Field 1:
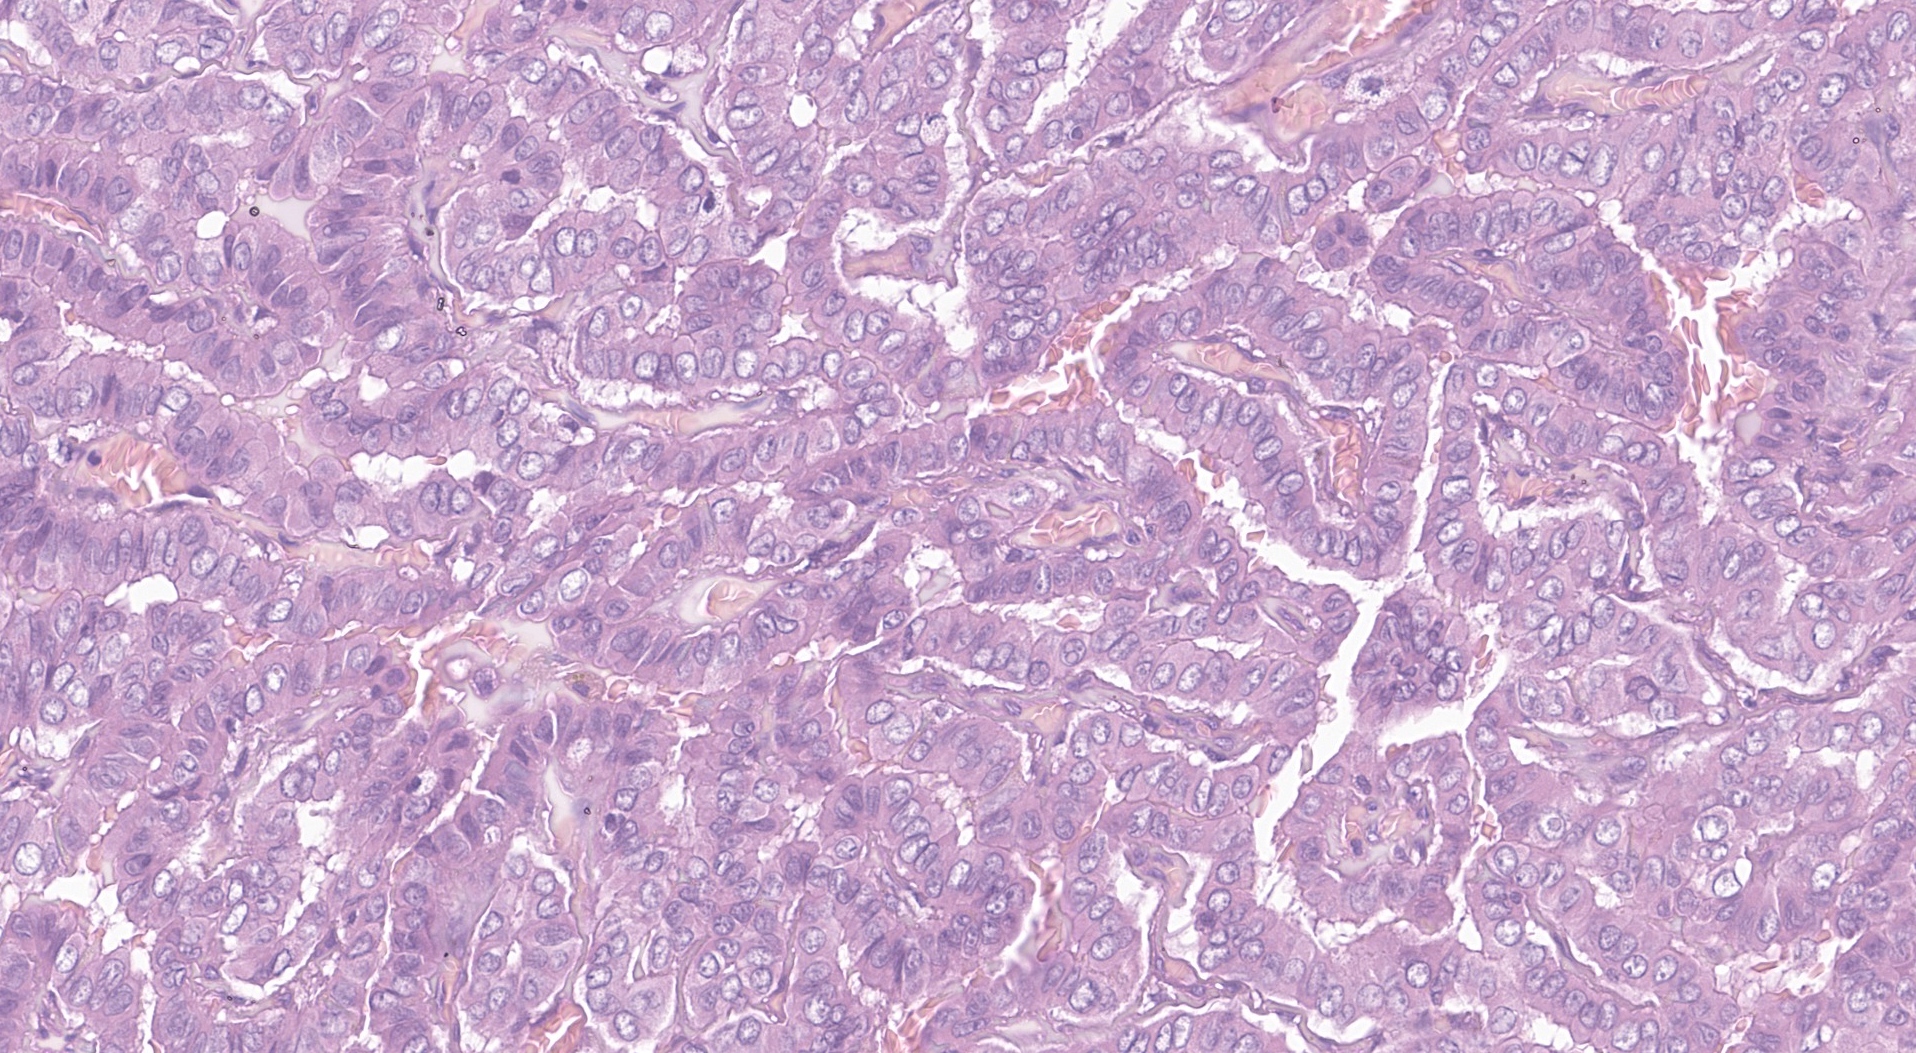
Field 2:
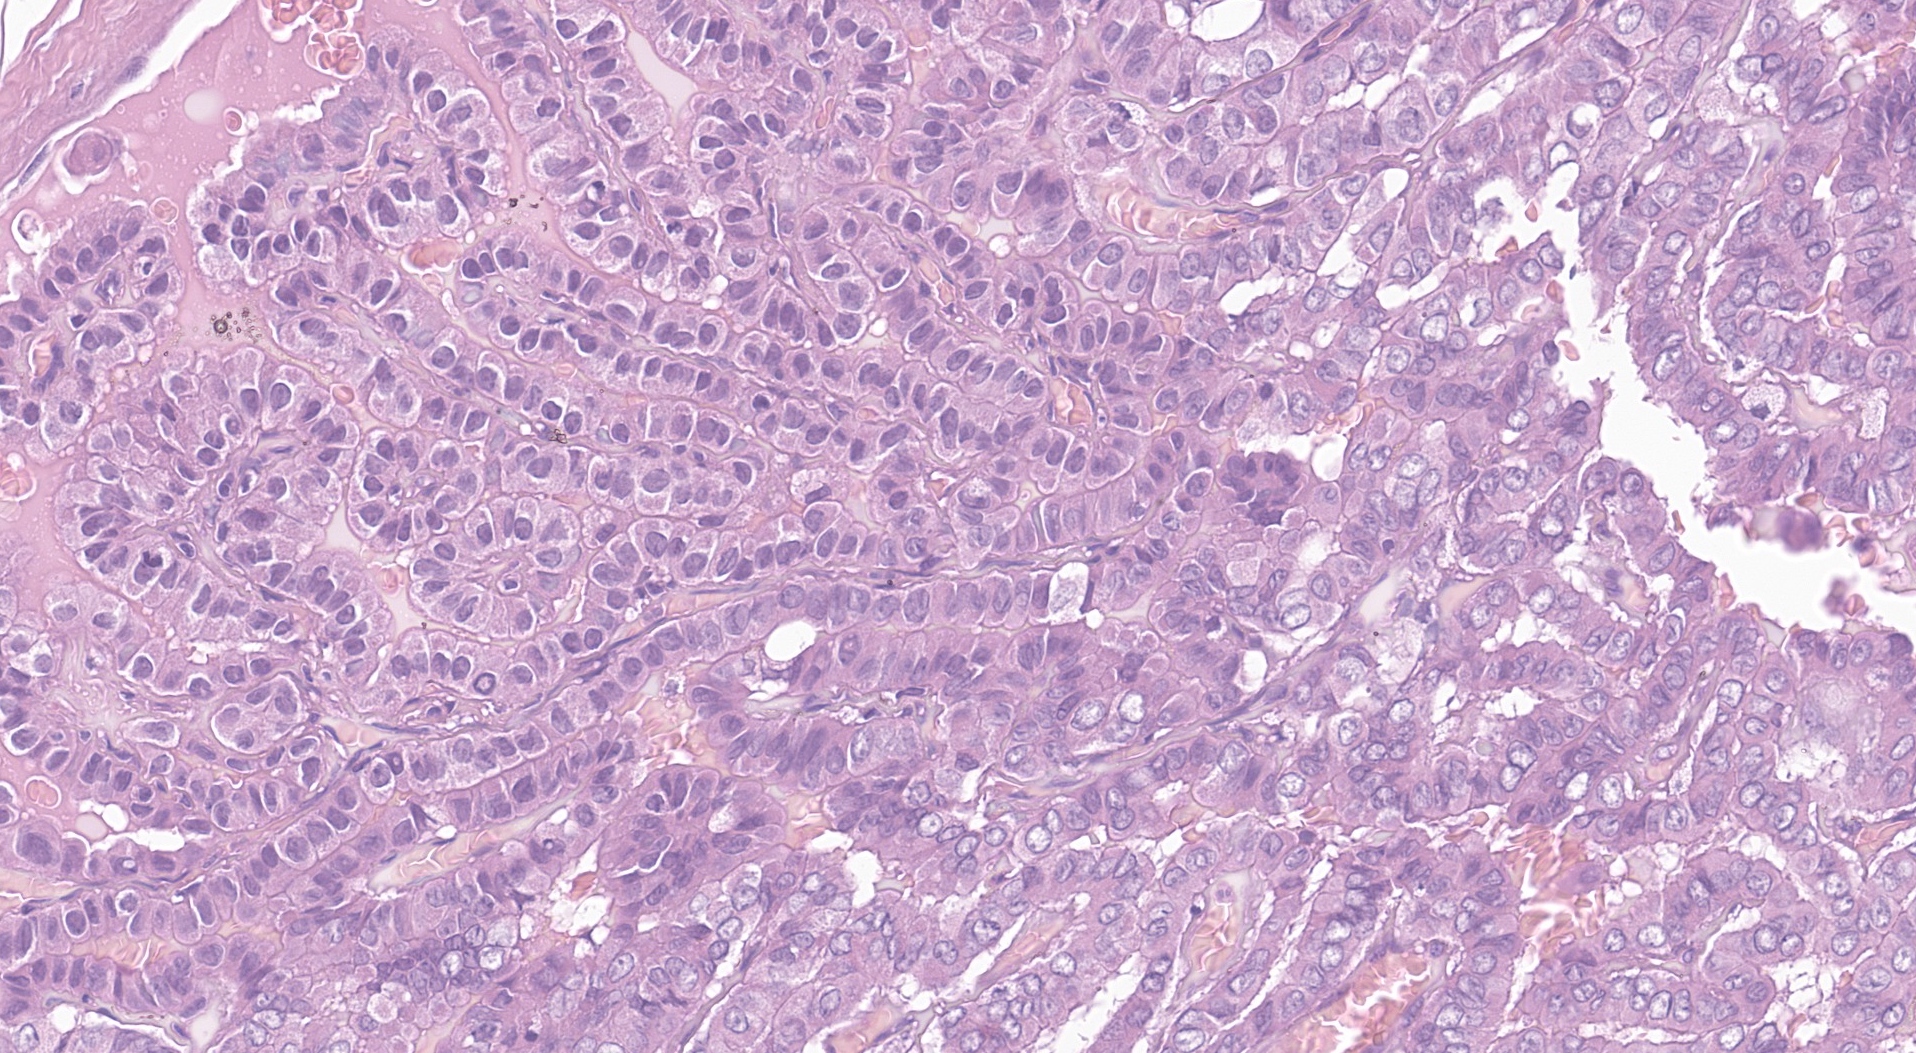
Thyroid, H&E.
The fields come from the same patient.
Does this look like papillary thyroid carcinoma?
Yes. The findings are consistent with papillary carcinoma of the thyroid.